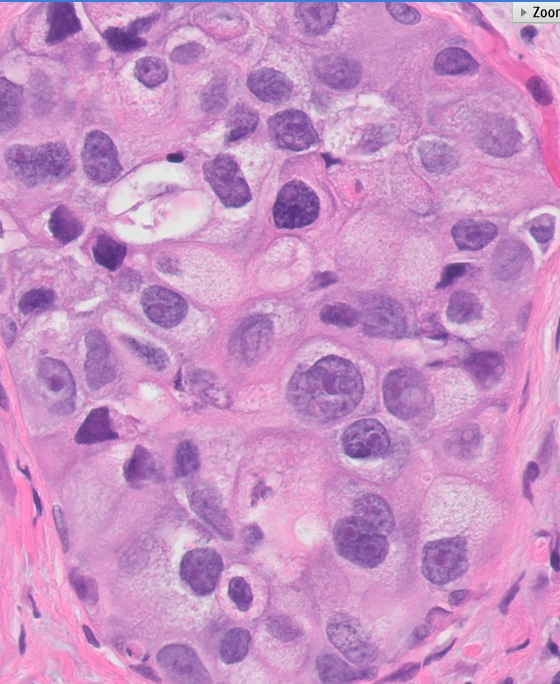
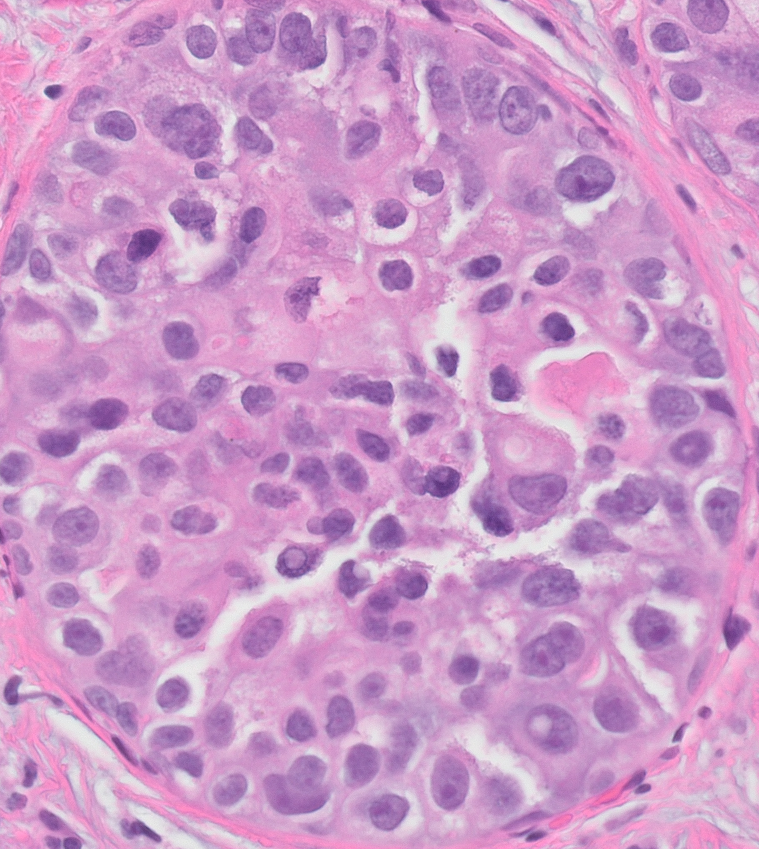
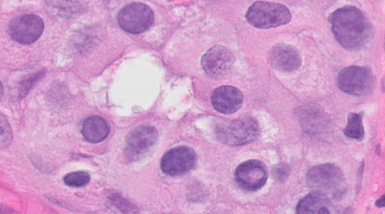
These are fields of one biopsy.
Histology of a breast duct lesion.
Intraductal lesion: ductal carcinoma in situ (DCIS), high nuclear grade.